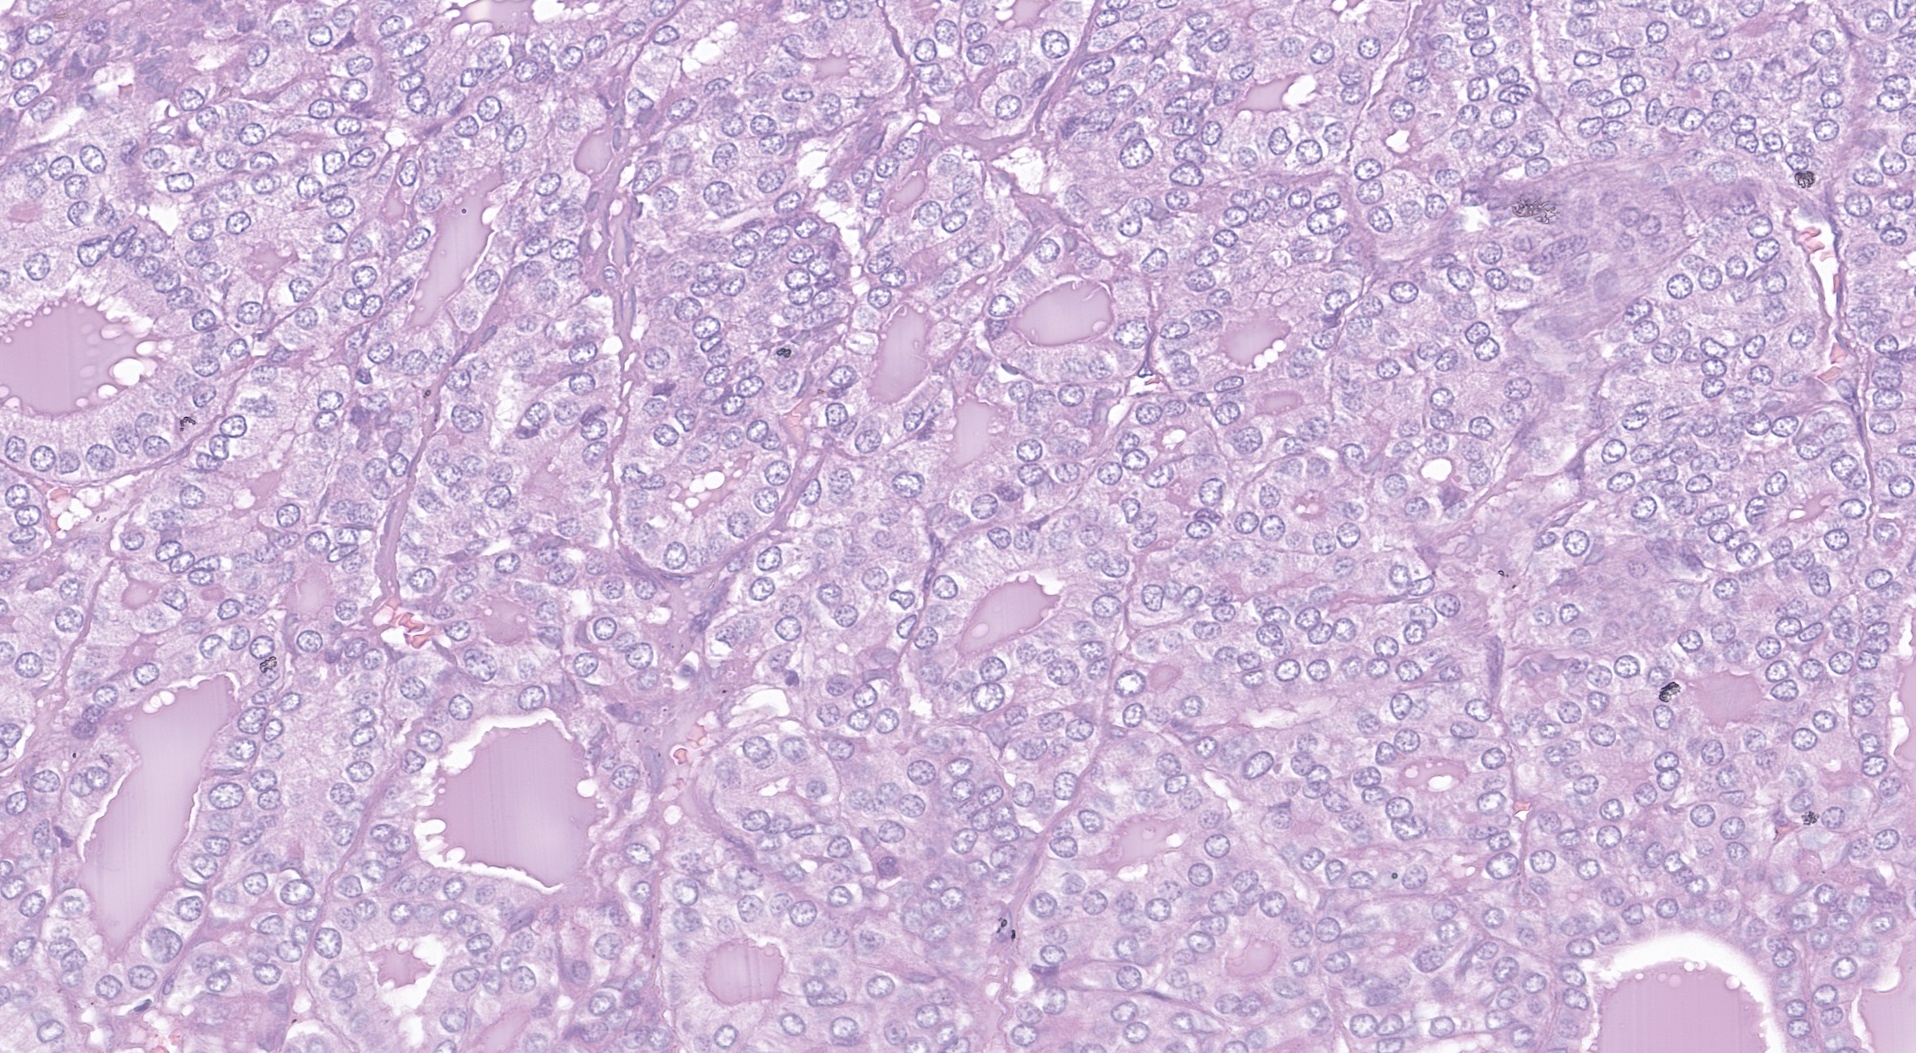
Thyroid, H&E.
Impression: consistent with papillary carcinoma.